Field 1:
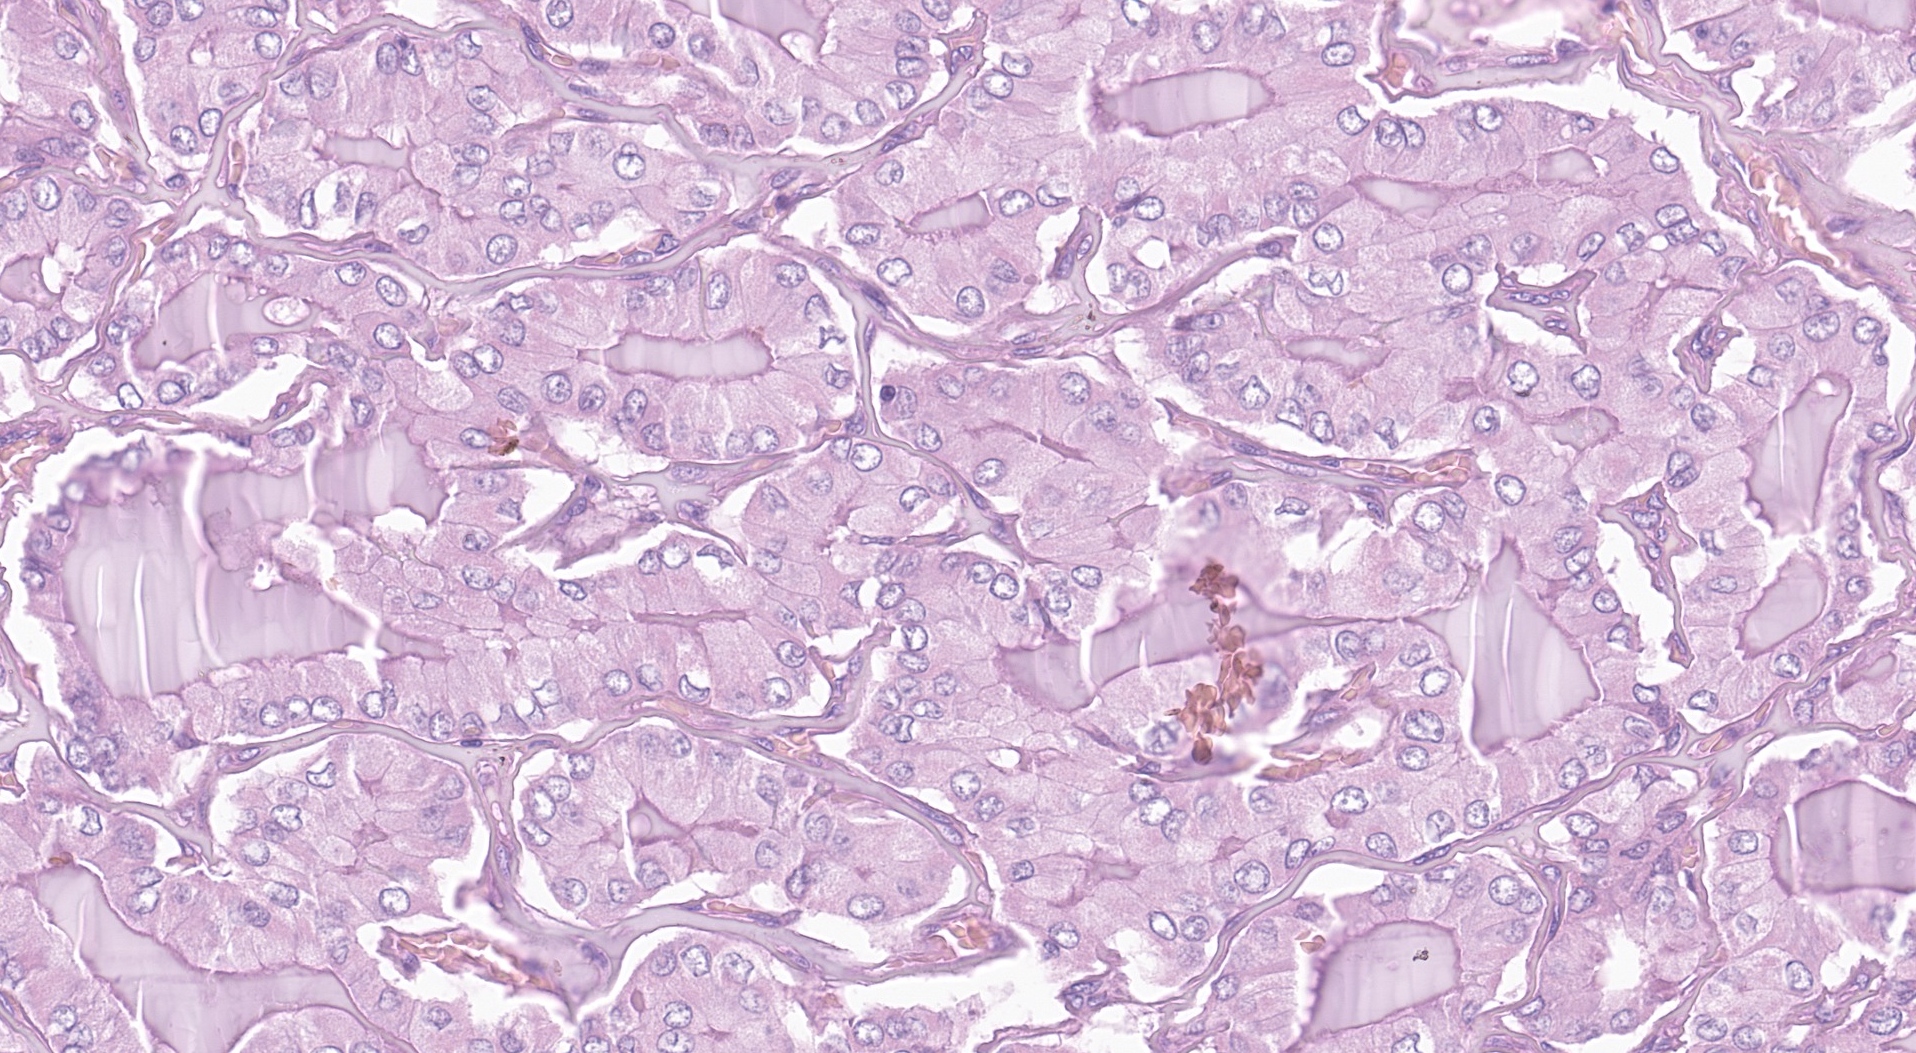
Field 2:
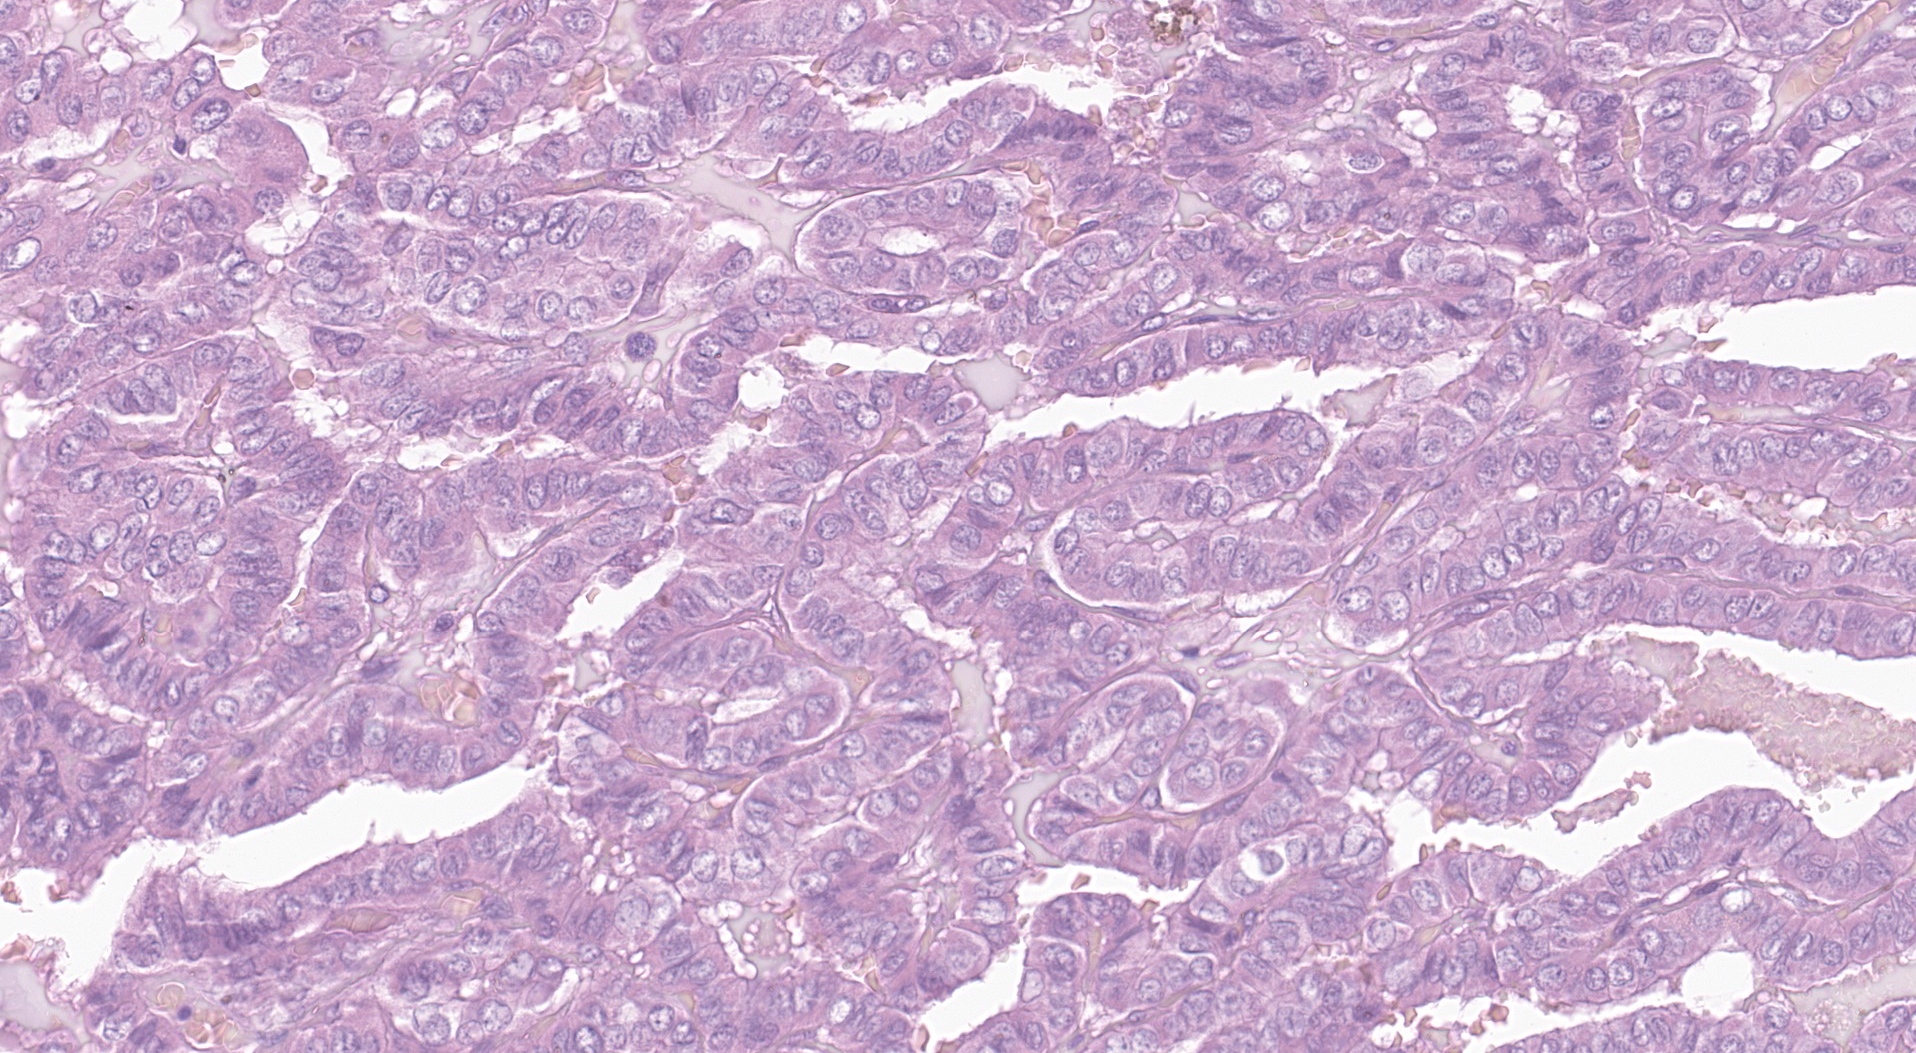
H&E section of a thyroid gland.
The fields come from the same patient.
Impression: consistent with papillary carcinoma.